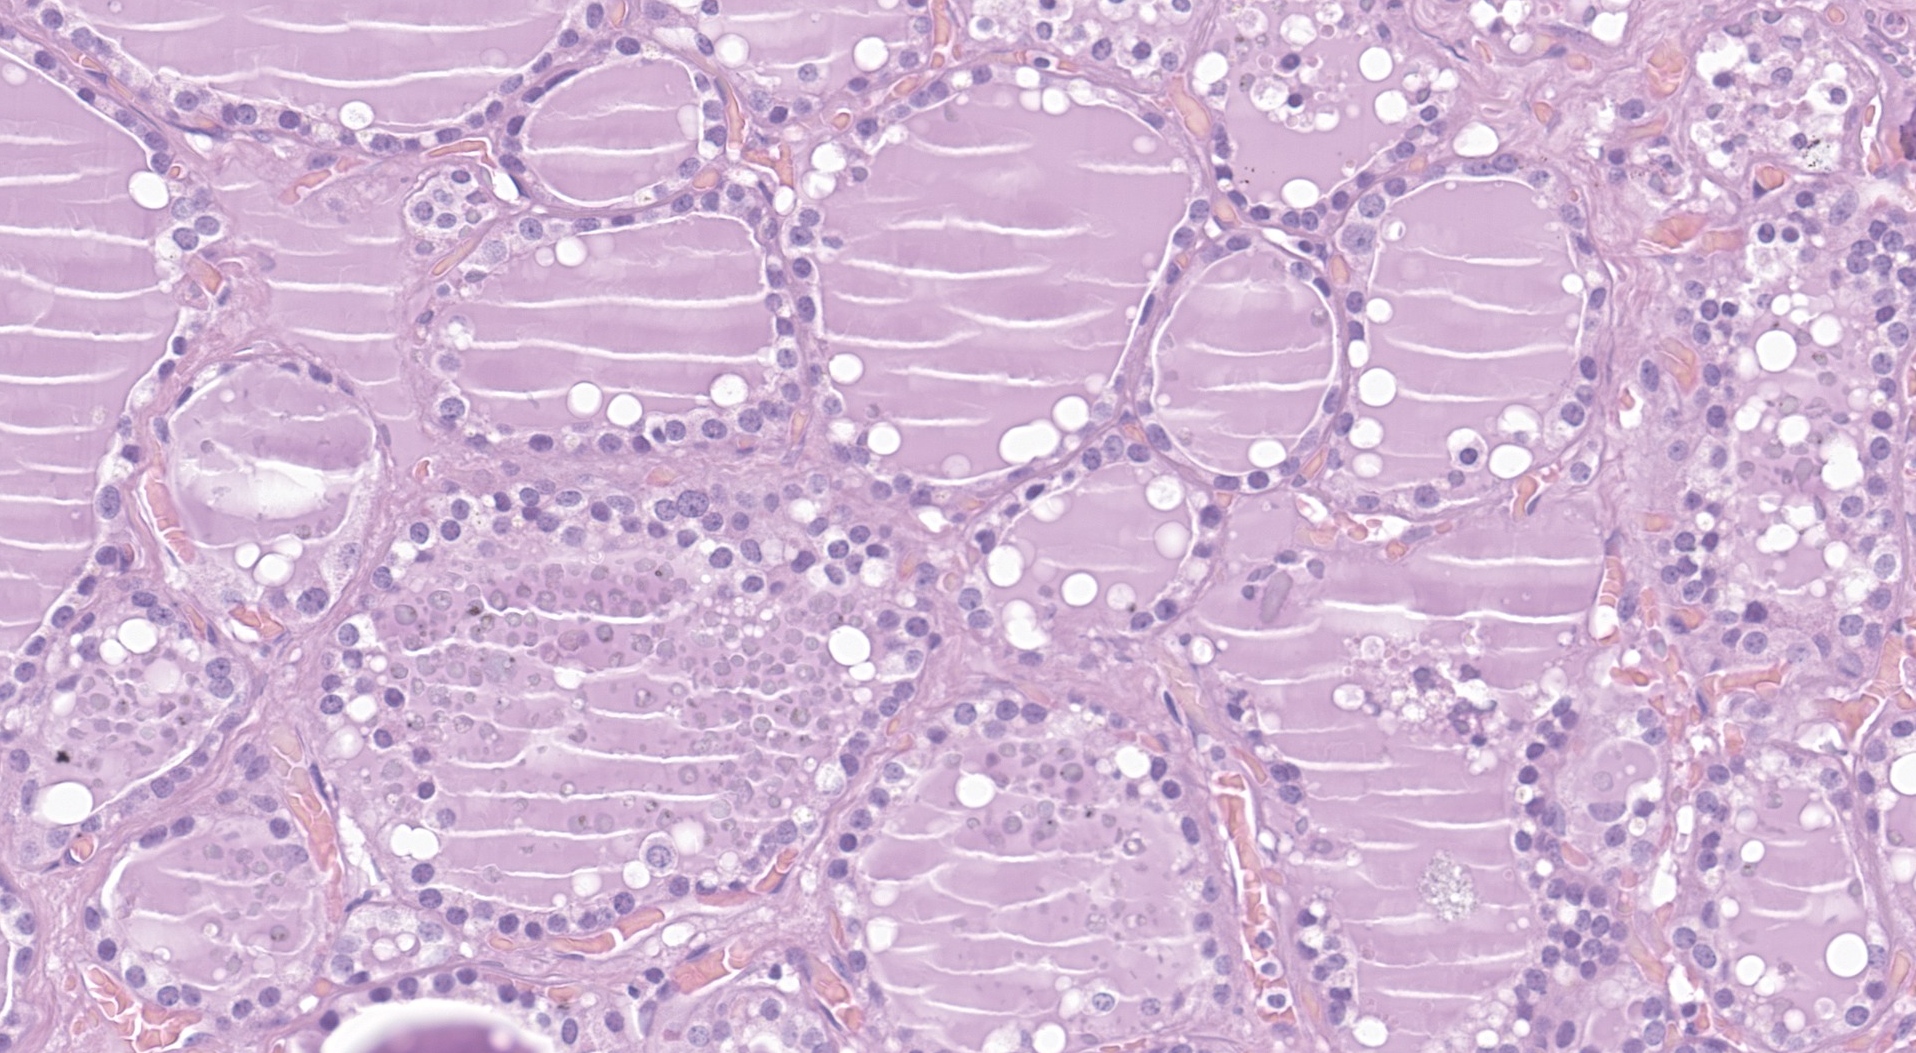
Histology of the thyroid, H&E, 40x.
Findings: no features of papillary thyroid carcinoma.